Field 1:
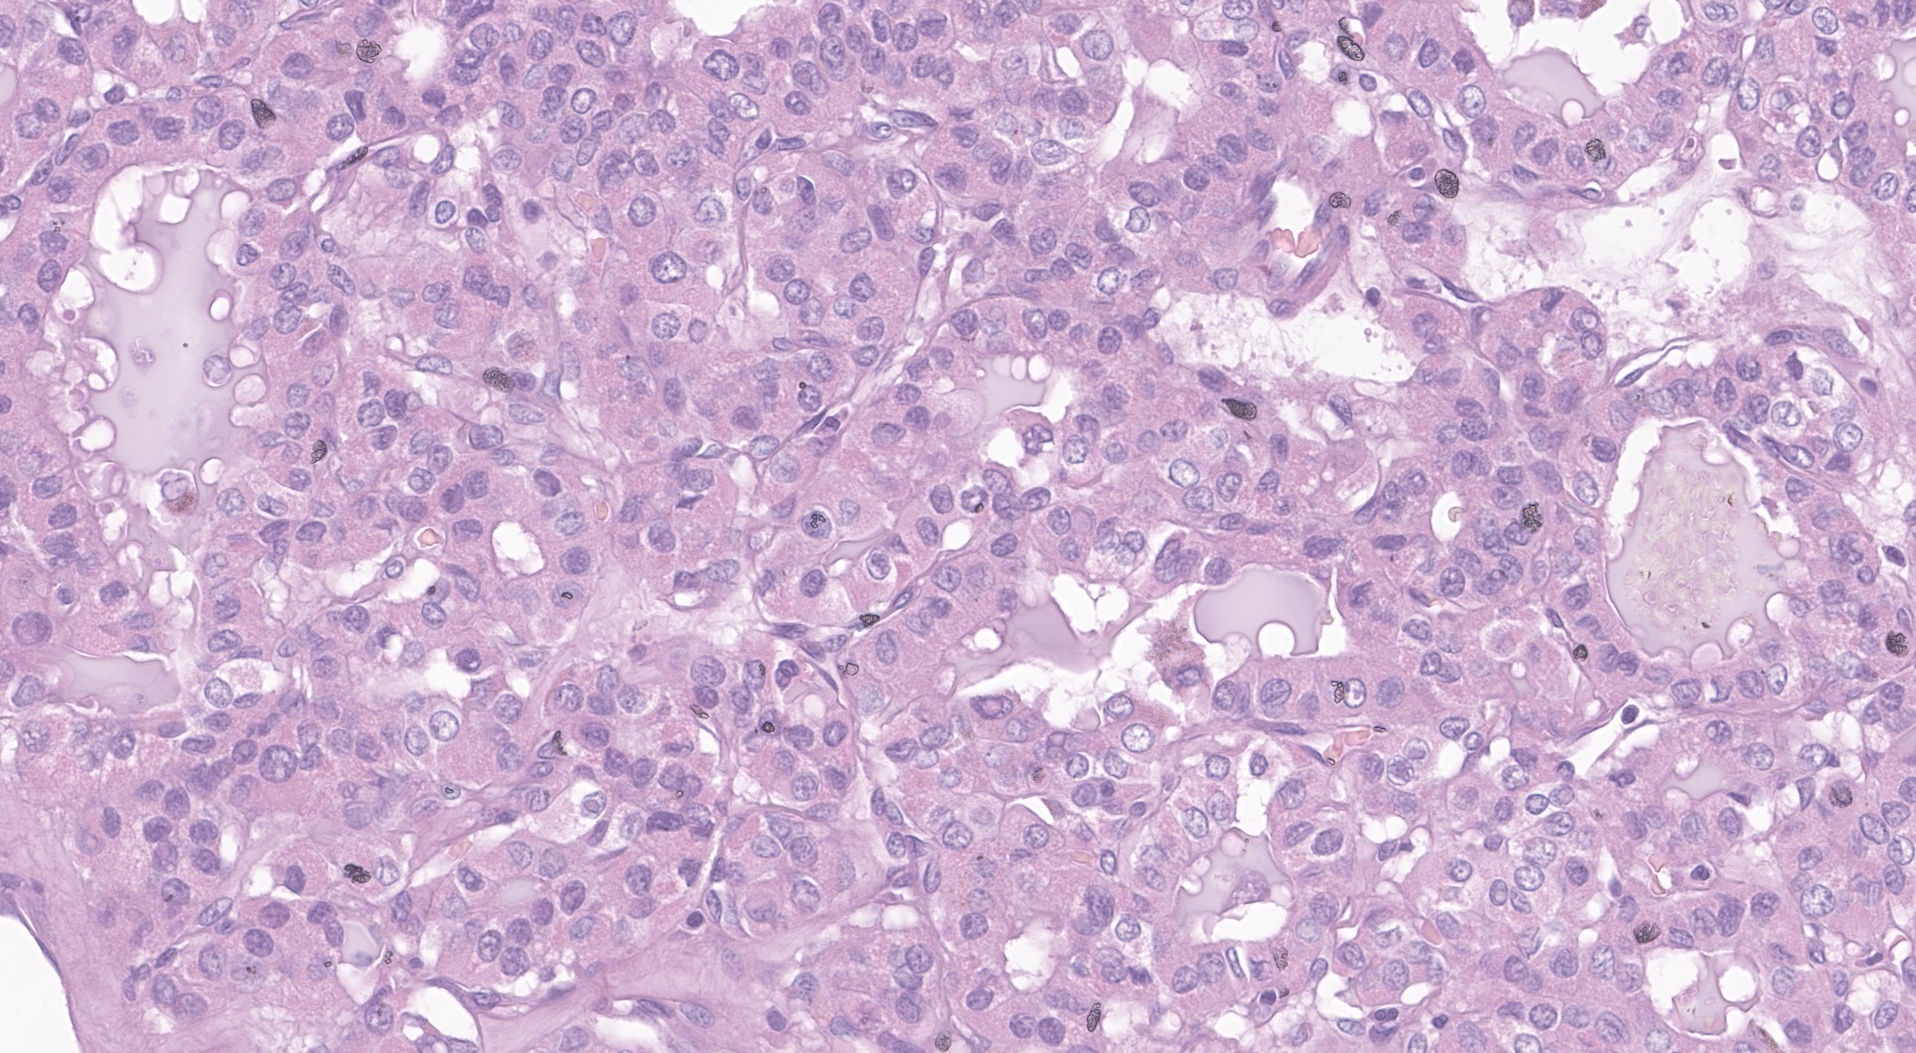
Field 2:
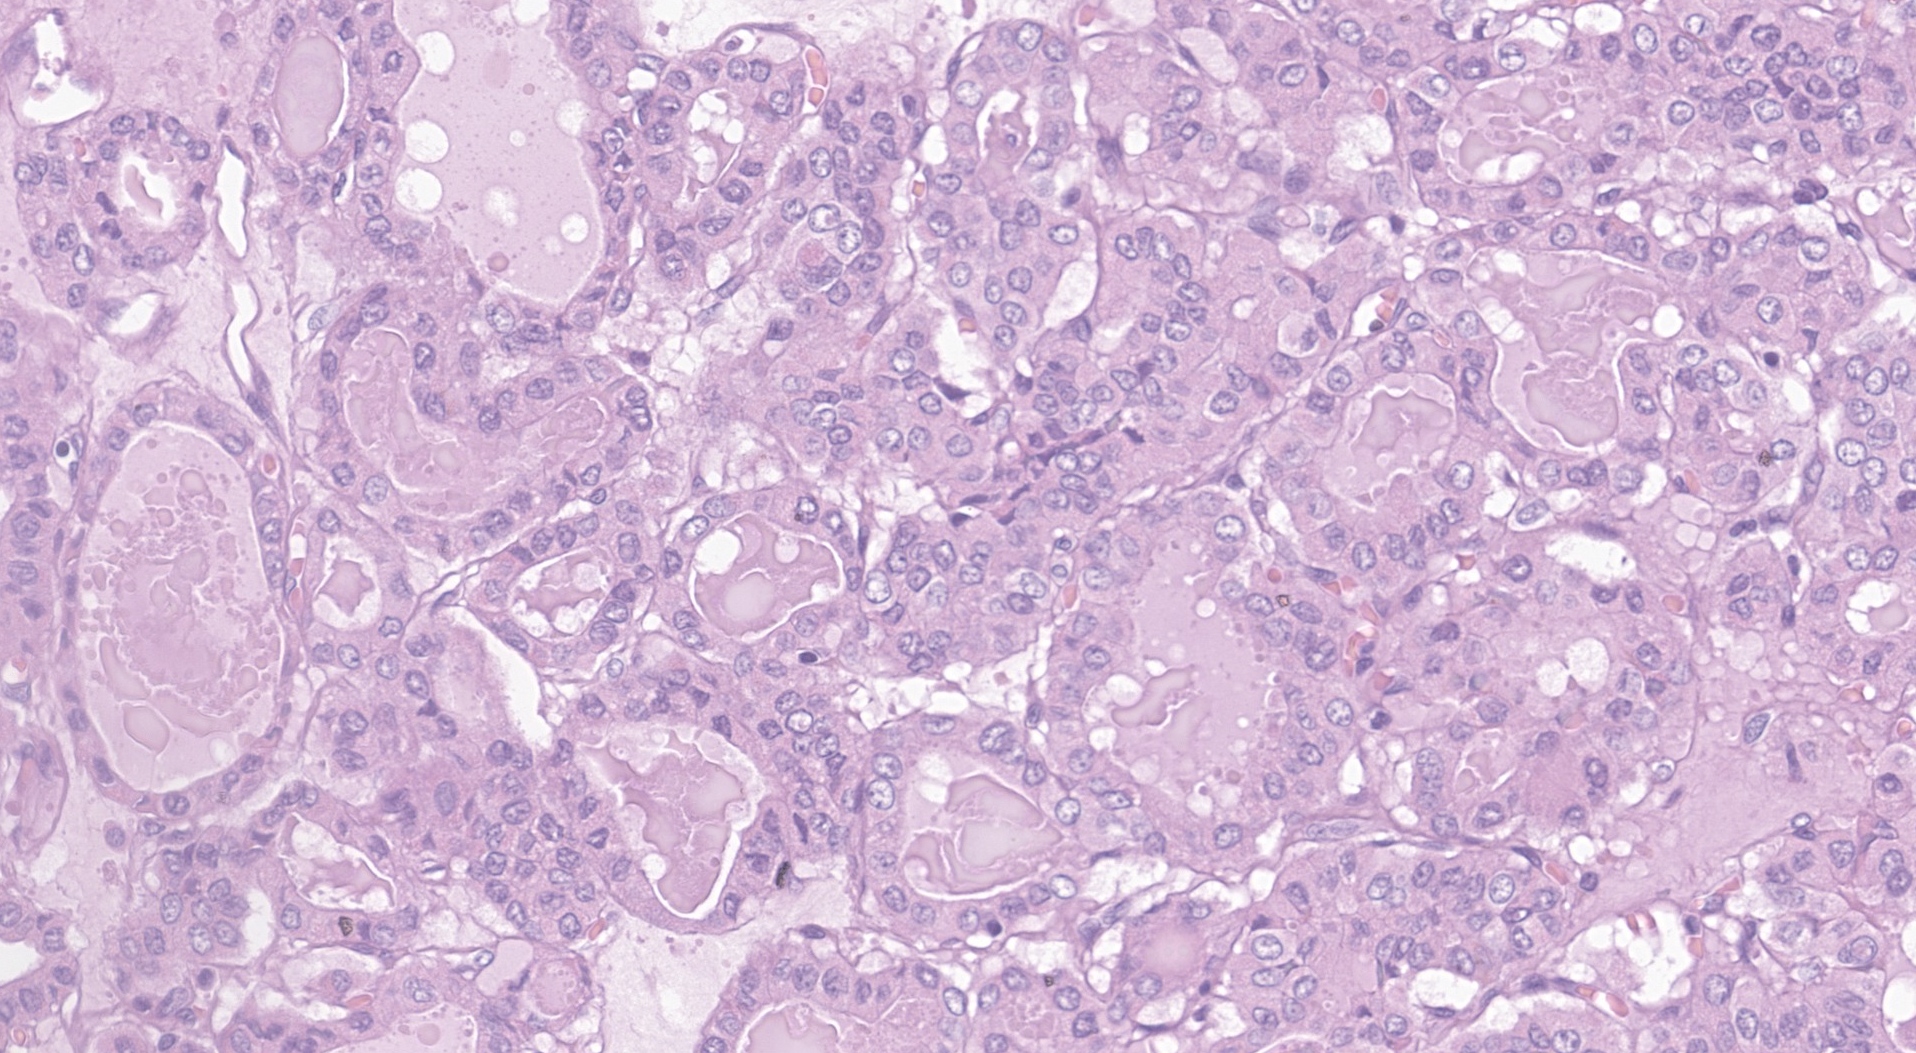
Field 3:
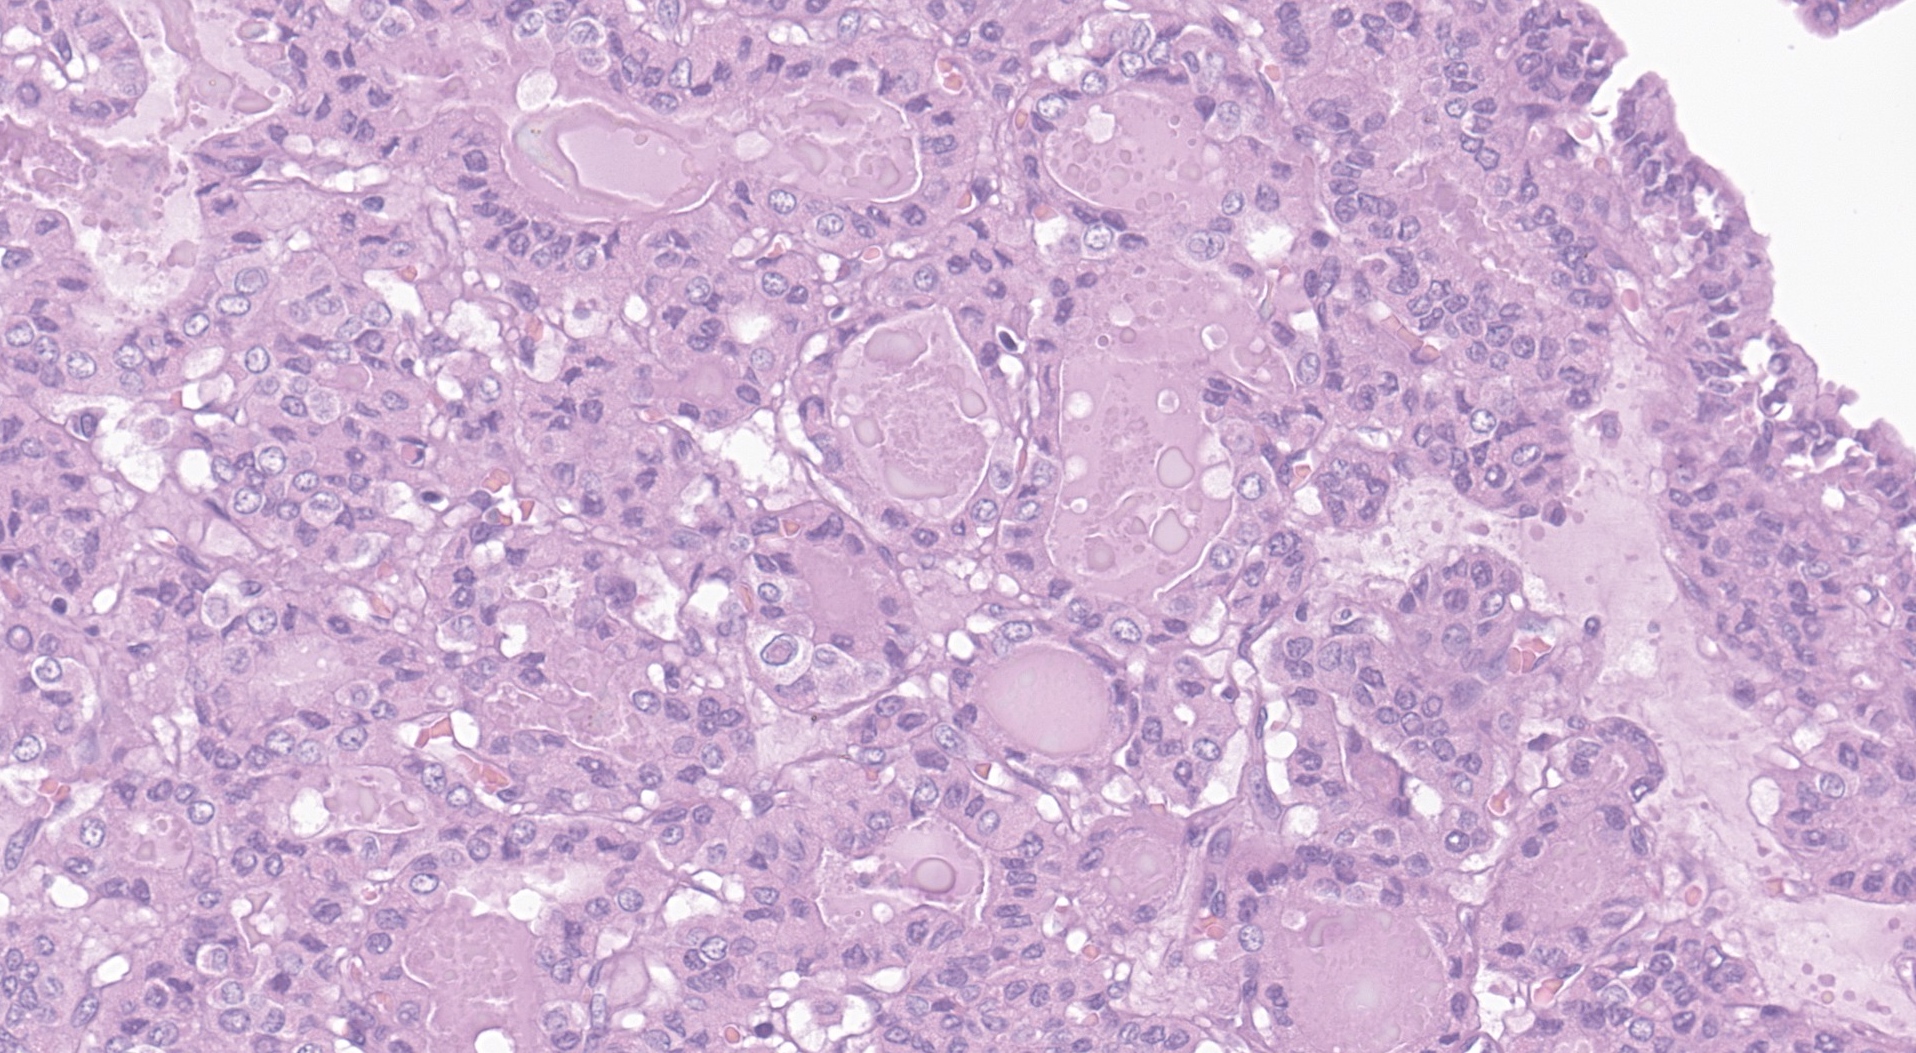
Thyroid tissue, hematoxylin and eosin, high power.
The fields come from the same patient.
Impression: features of papillary thyroid carcinoma.